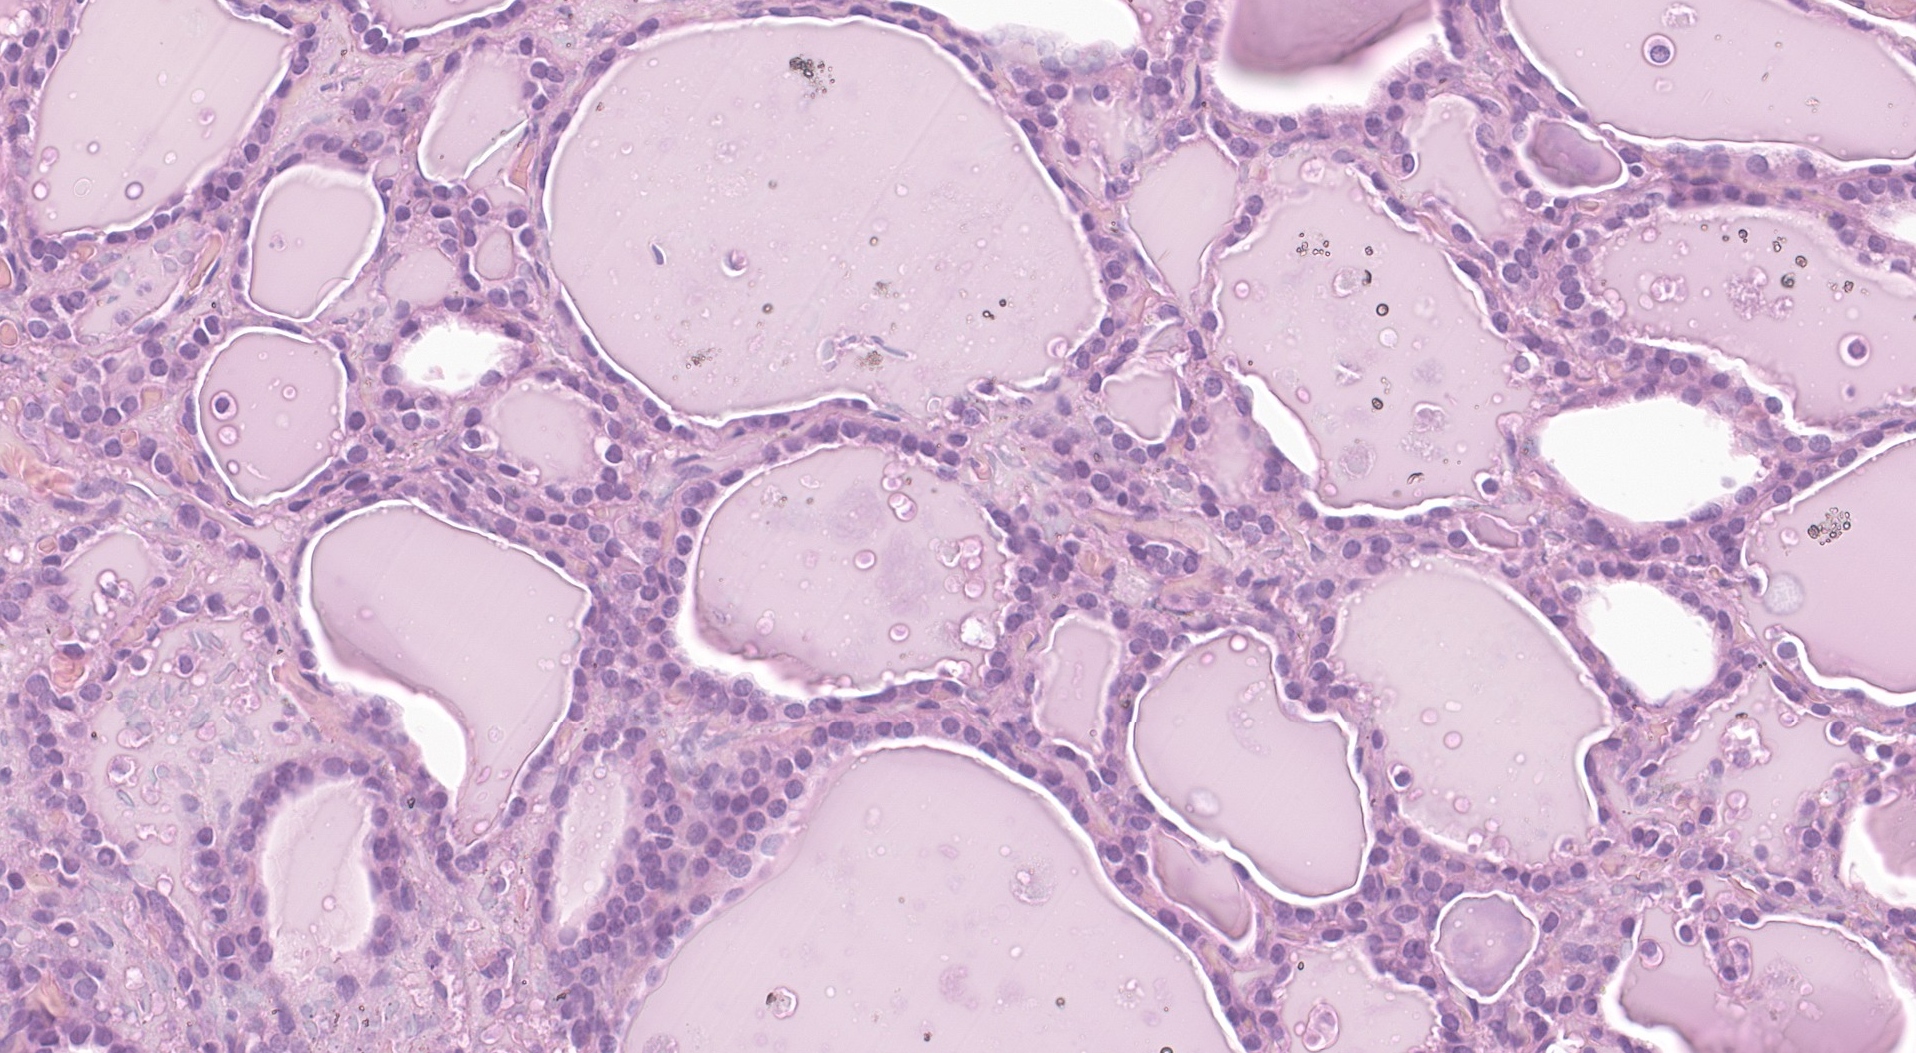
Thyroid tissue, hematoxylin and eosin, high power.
There are no features of papillary thyroid carcinoma.